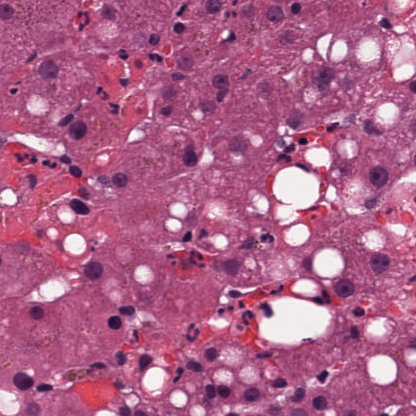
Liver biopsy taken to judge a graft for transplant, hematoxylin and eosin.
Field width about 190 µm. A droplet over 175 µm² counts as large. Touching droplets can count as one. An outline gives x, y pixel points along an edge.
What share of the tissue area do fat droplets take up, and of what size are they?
About 8%.
Mostly small droplets by area: 2 large droplets (about 2.2% of the tissue) and about 35 small droplets.